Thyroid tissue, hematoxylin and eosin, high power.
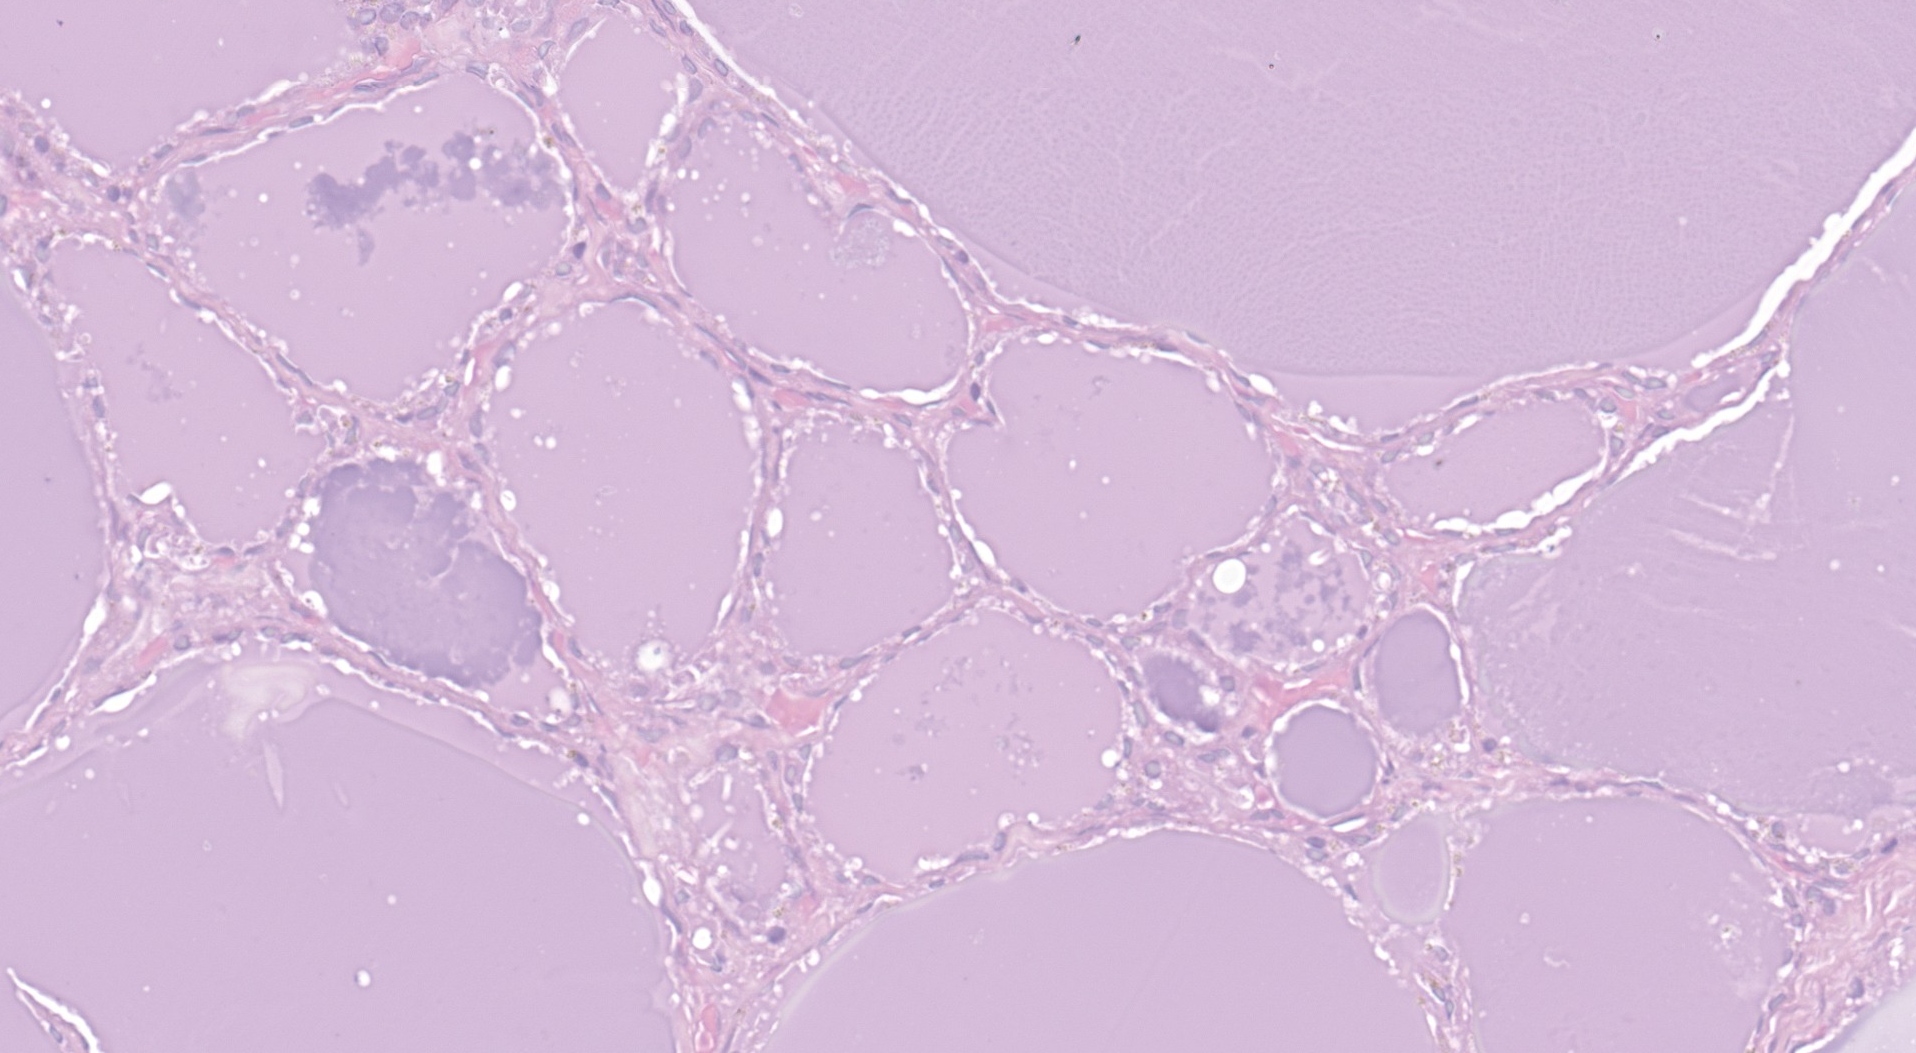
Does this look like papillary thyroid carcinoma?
No. Features of papillary thyroid carcinoma are not seen.